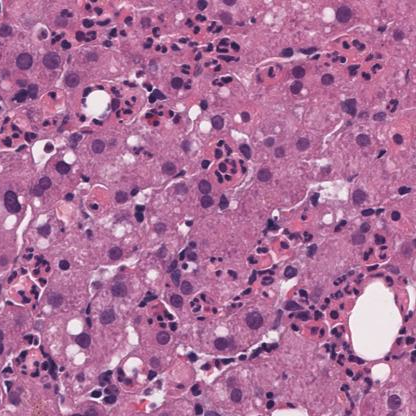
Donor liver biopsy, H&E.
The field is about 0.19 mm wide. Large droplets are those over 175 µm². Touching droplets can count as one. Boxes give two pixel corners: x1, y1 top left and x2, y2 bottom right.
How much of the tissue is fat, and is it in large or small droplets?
About 4%.
A mix of large and small droplets: 1 large fat droplet (about 1.8% of the tissue) and about 40 small fat droplets.